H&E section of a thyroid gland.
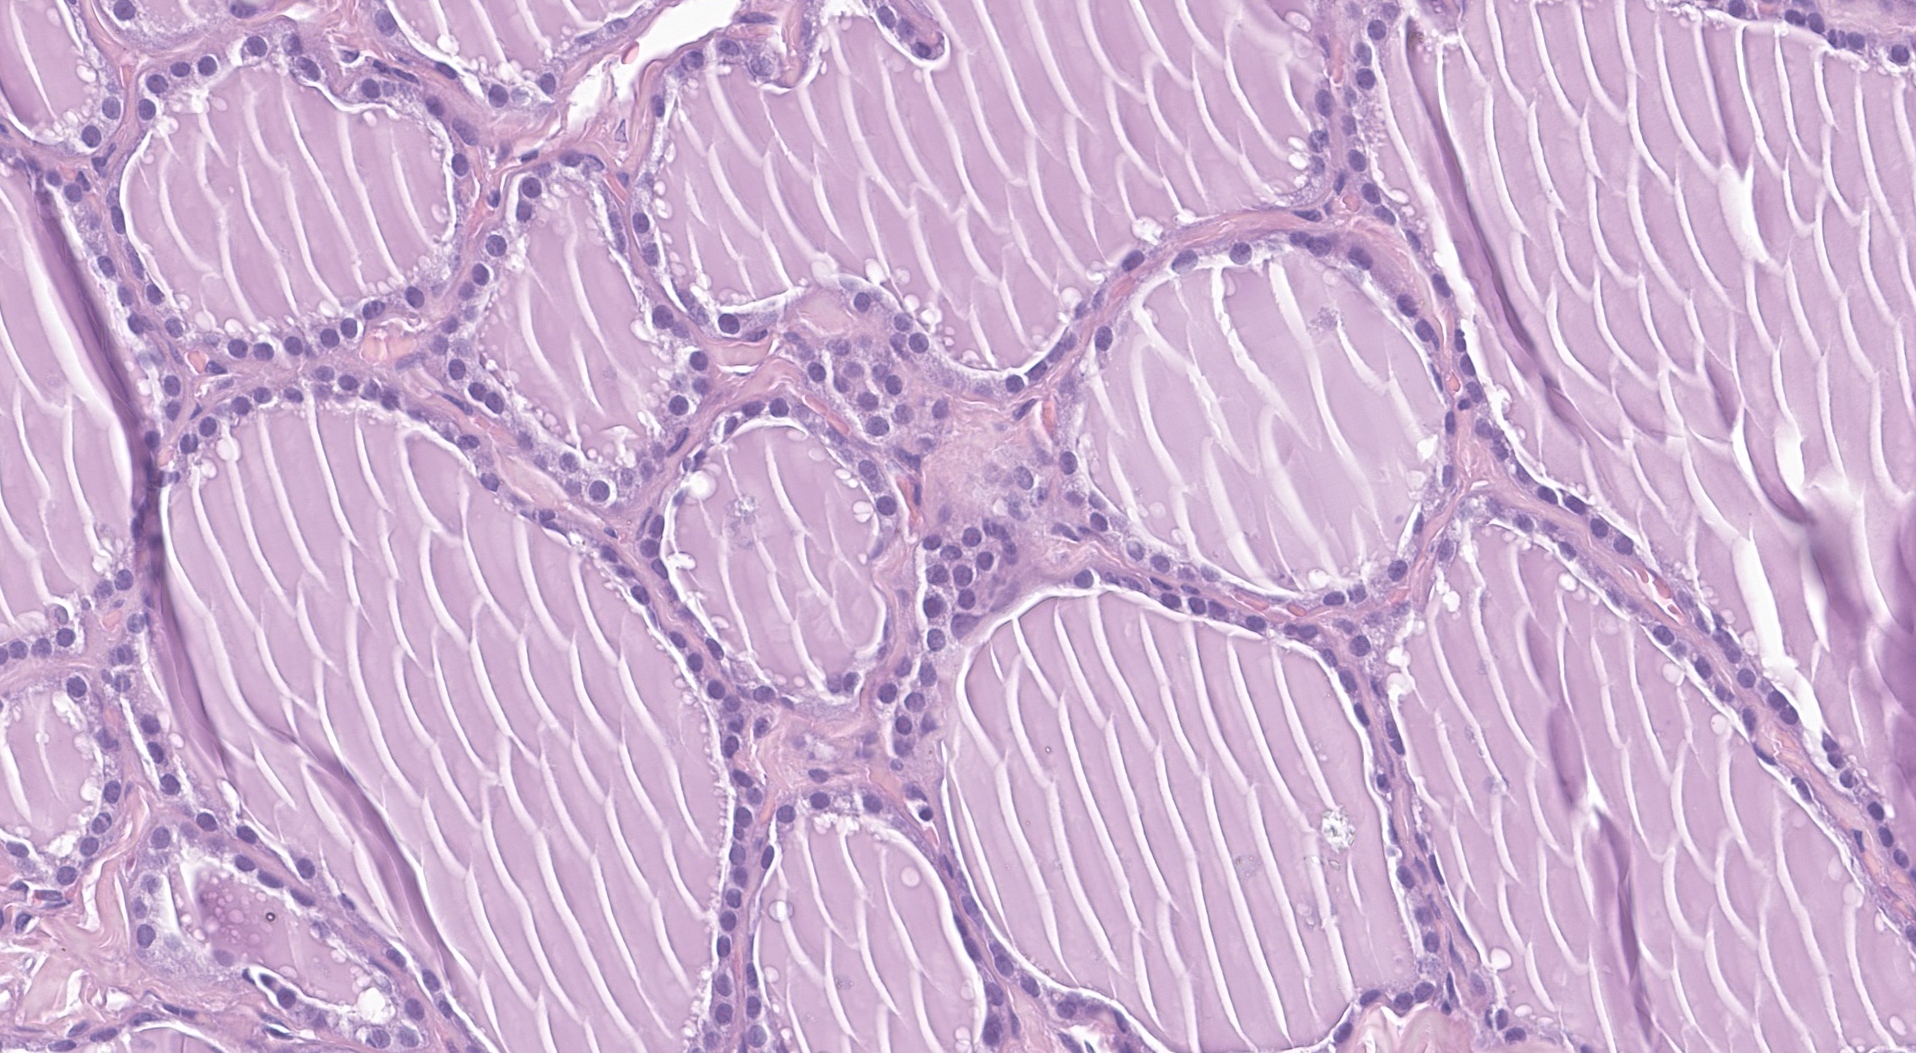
Impression: no sign of papillary carcinoma.